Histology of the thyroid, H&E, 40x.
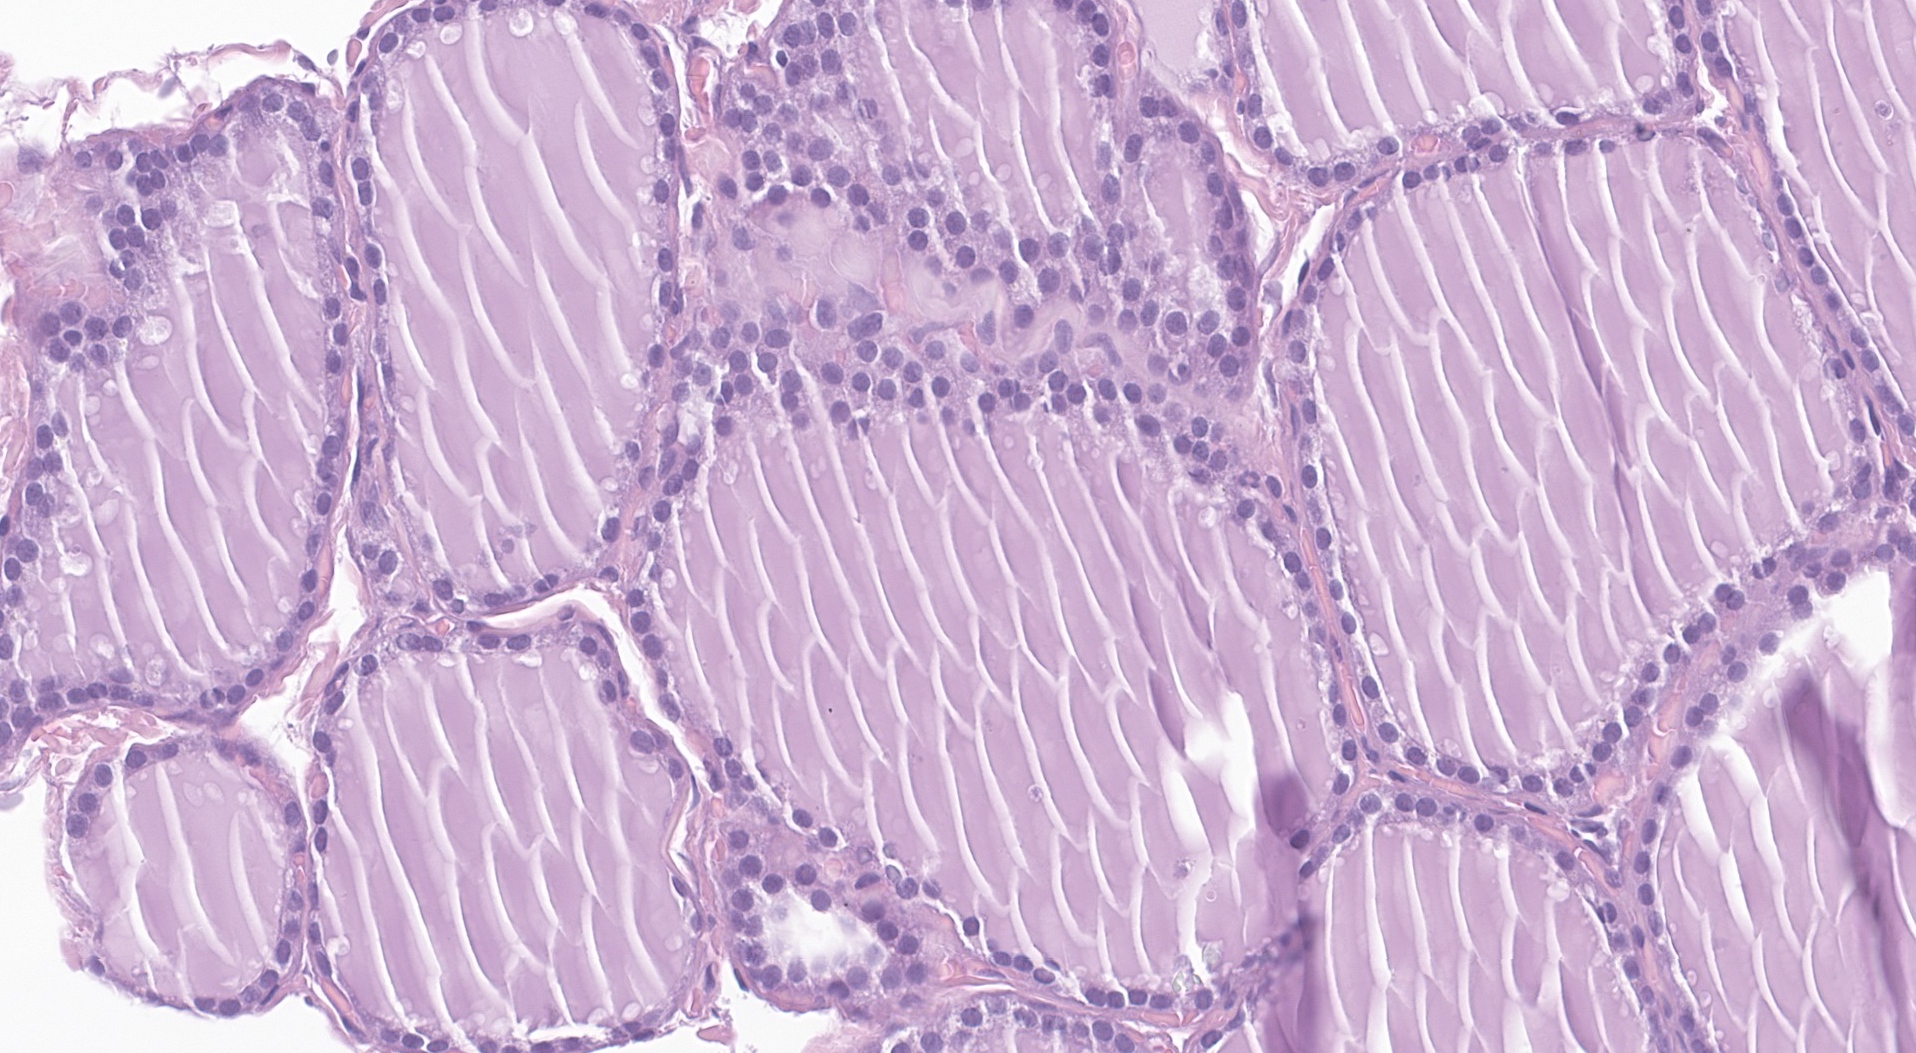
Findings: no features of papillary thyroid carcinoma.